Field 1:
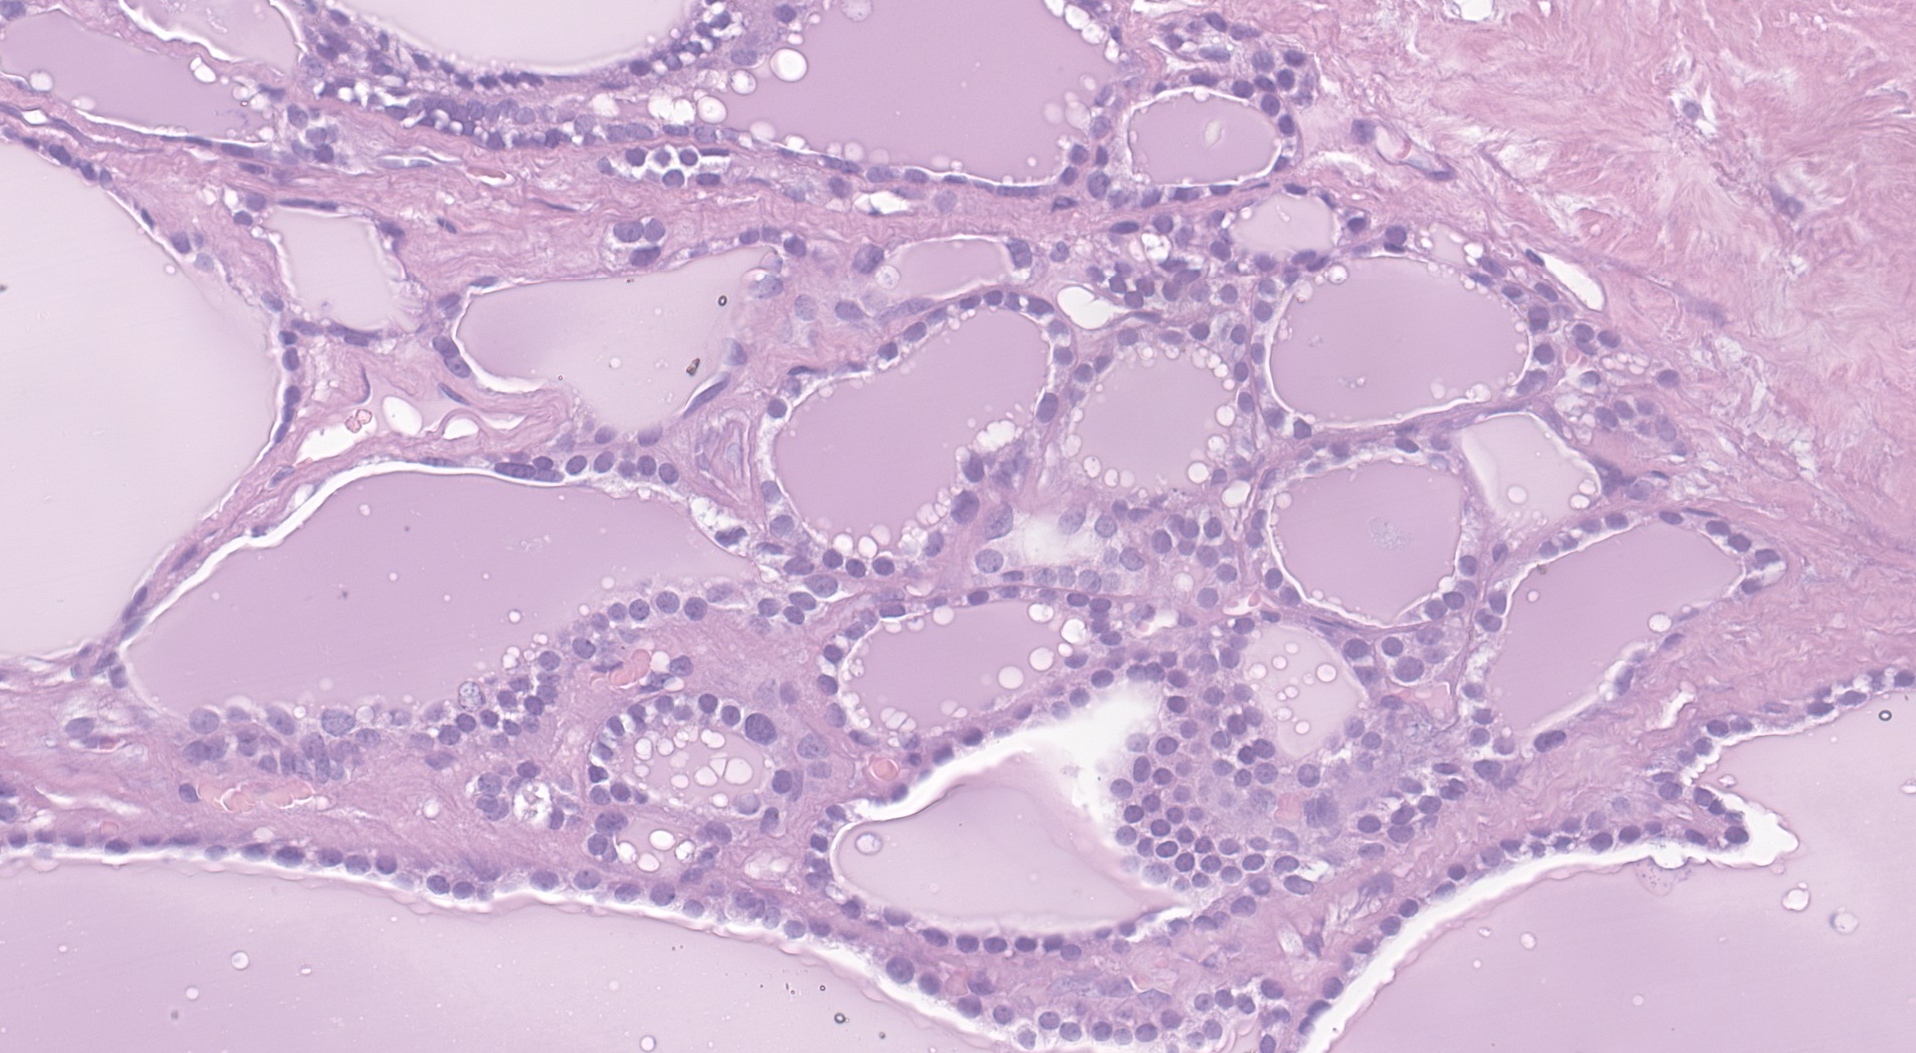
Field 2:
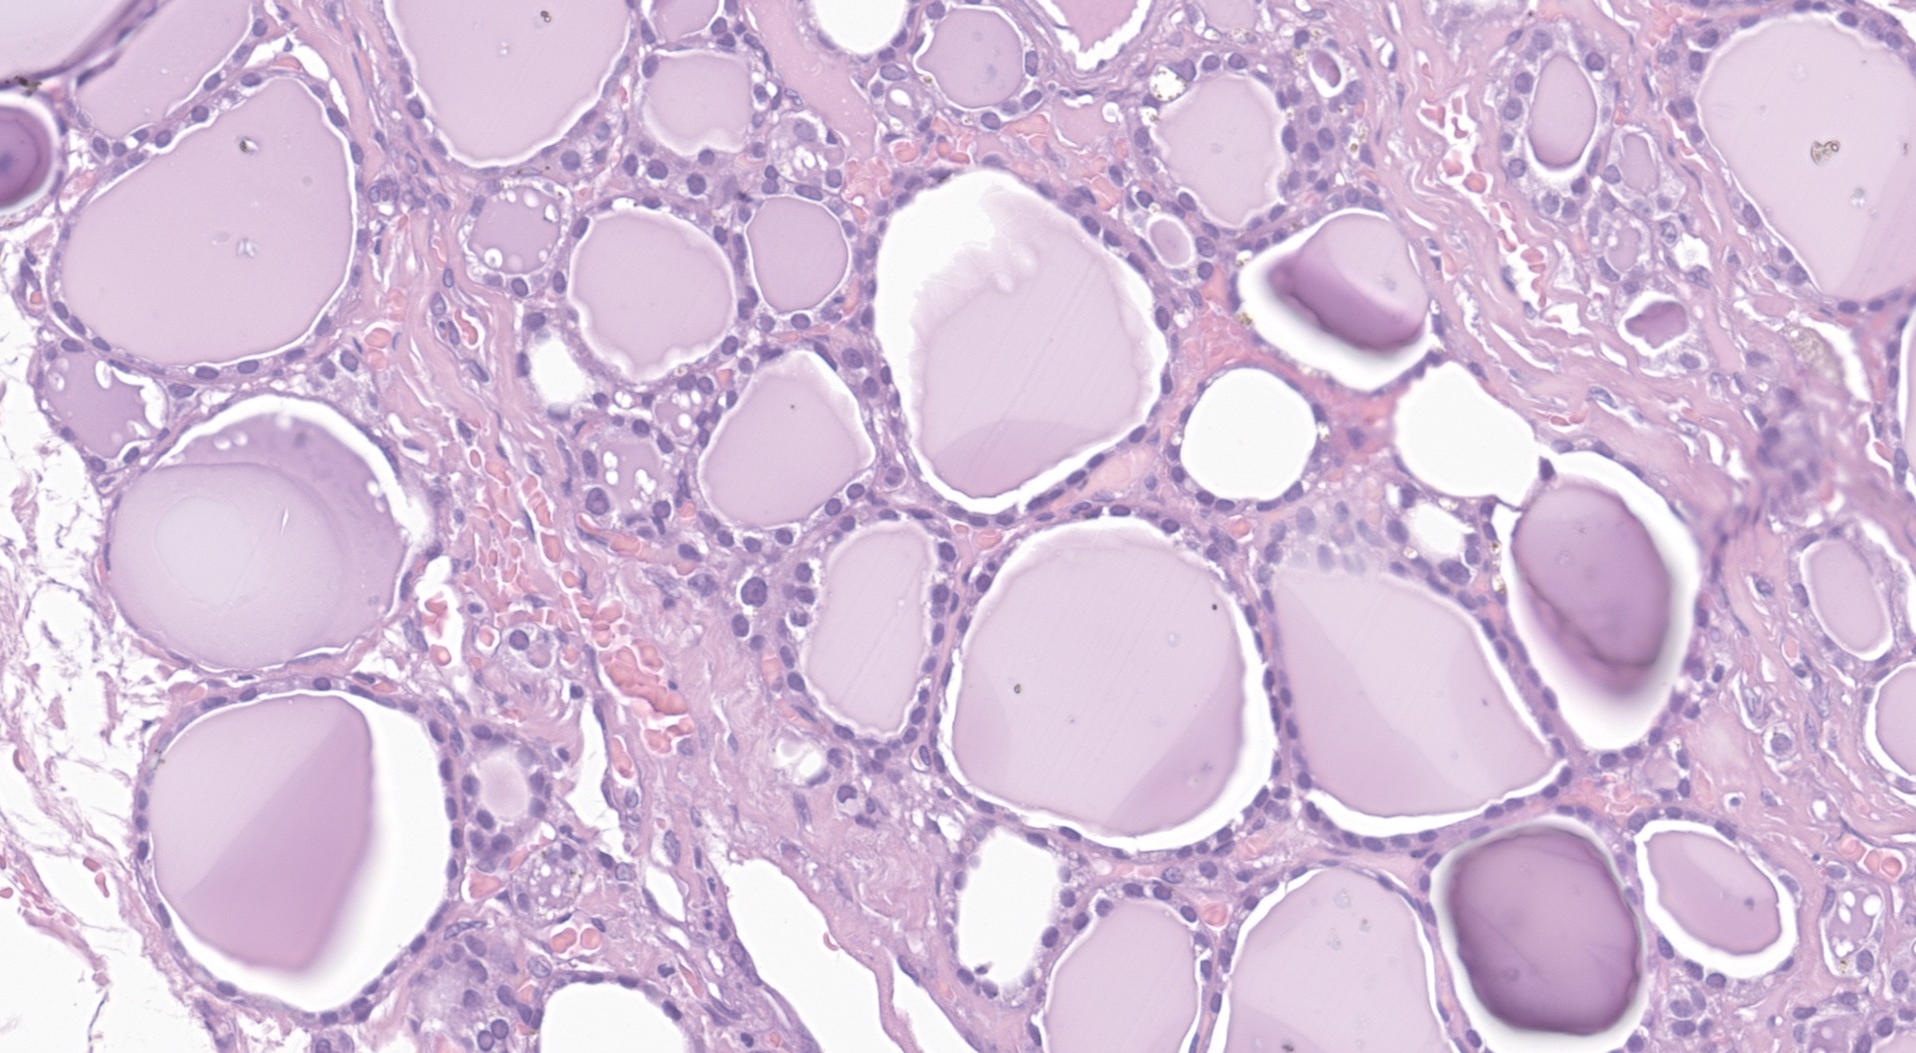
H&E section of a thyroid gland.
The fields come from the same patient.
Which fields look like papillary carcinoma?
None of them.